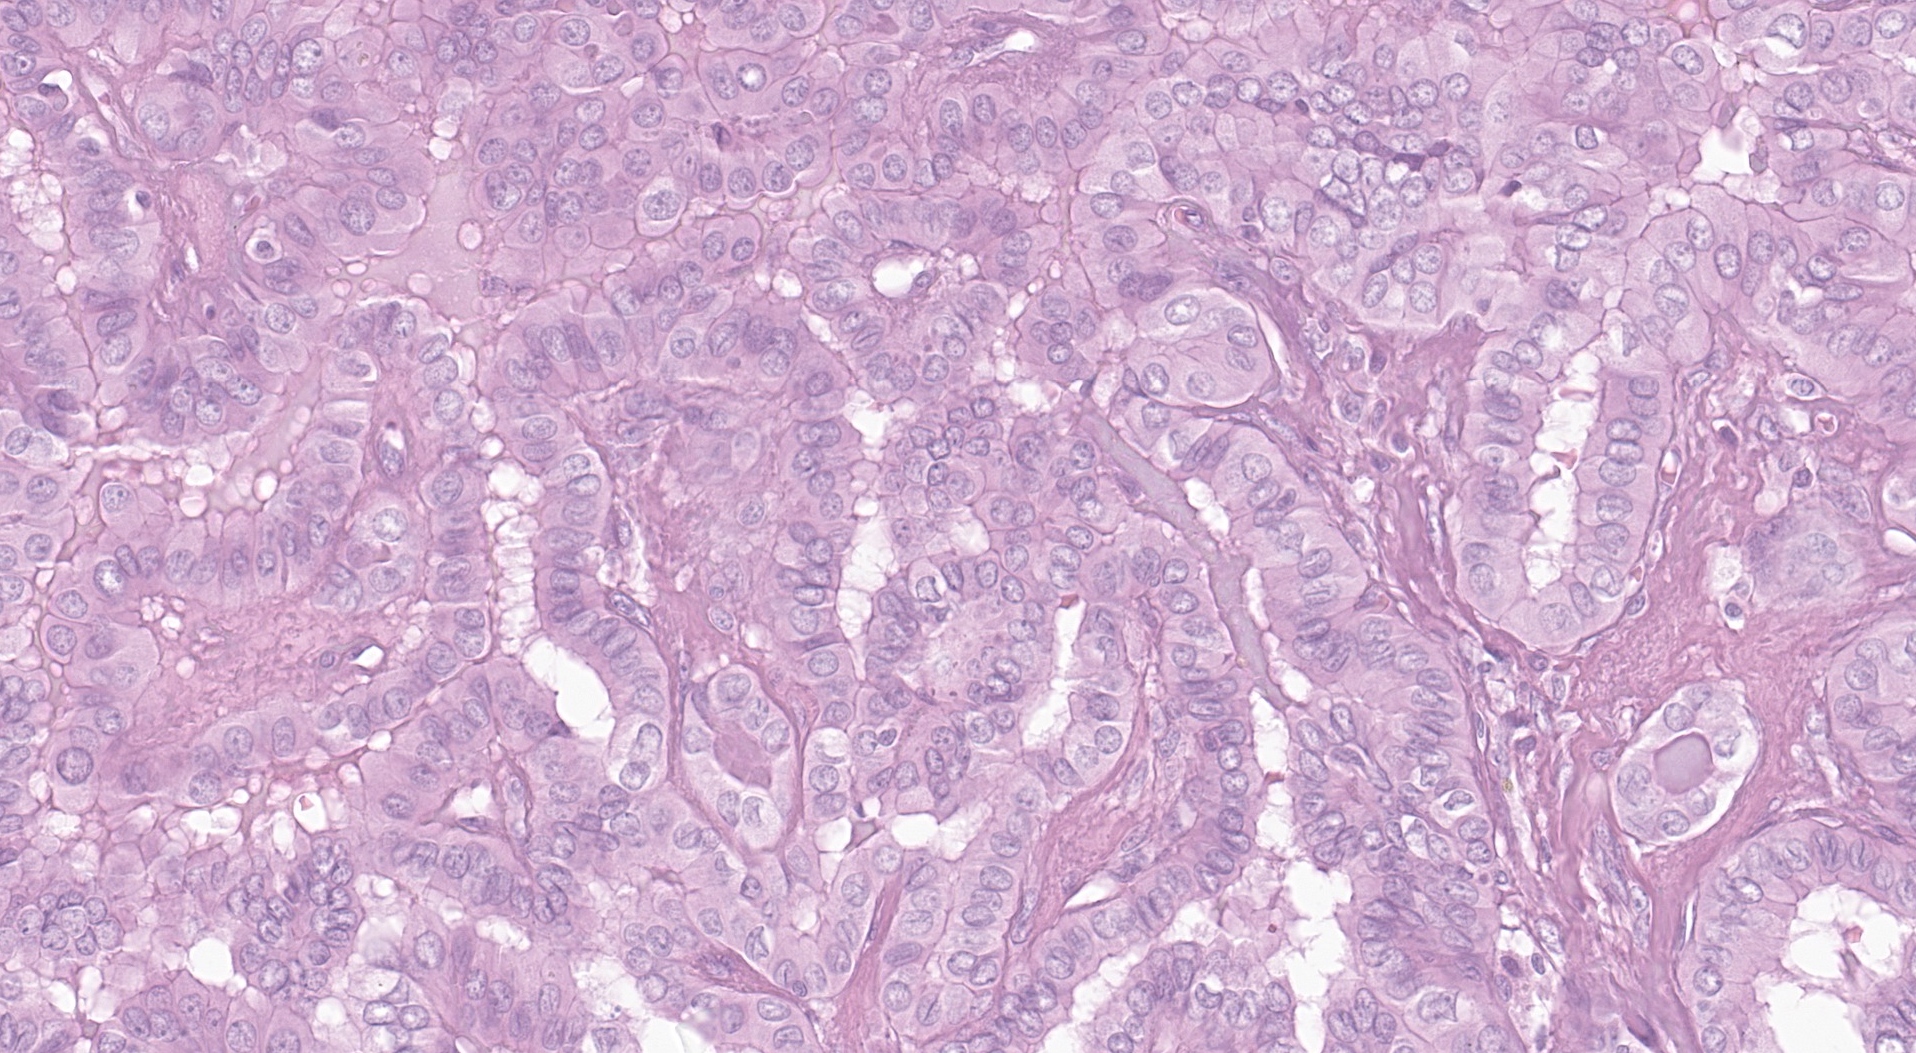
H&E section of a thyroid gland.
Microscopy: features of papillary thyroid carcinoma (PTC).